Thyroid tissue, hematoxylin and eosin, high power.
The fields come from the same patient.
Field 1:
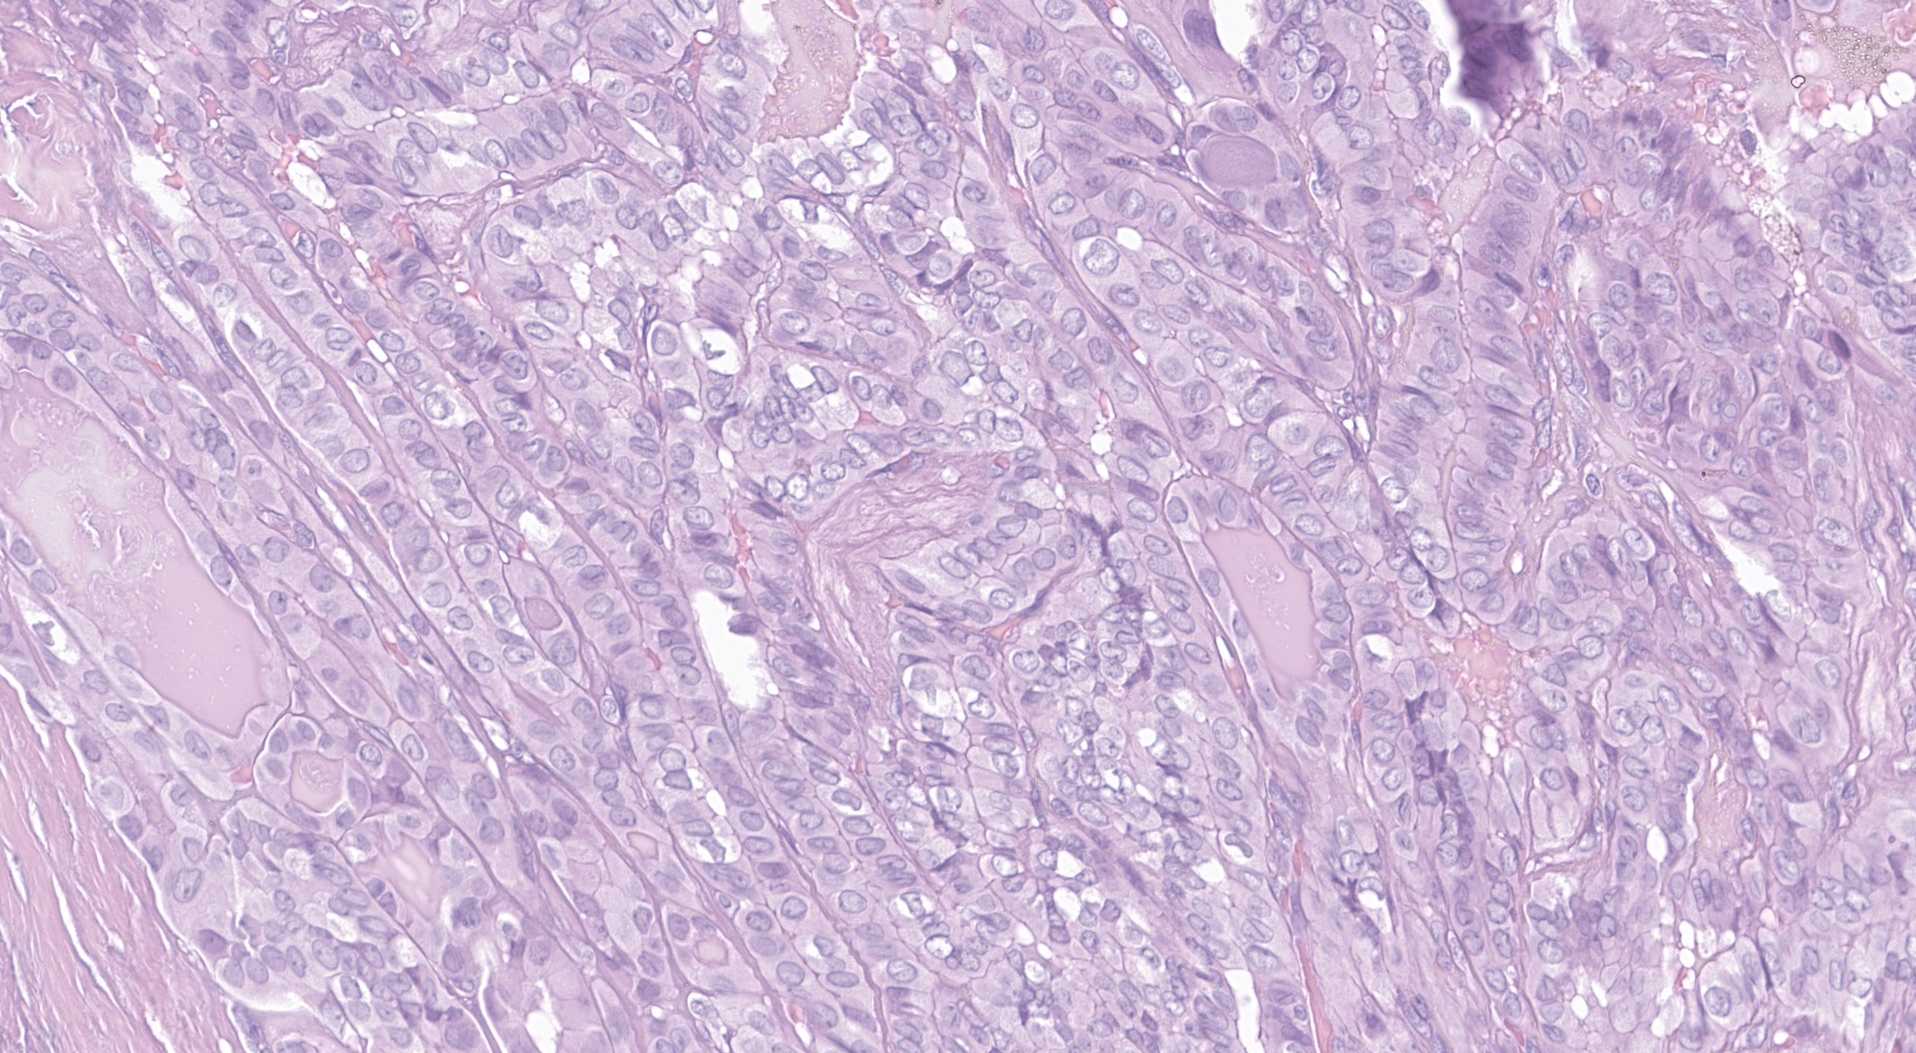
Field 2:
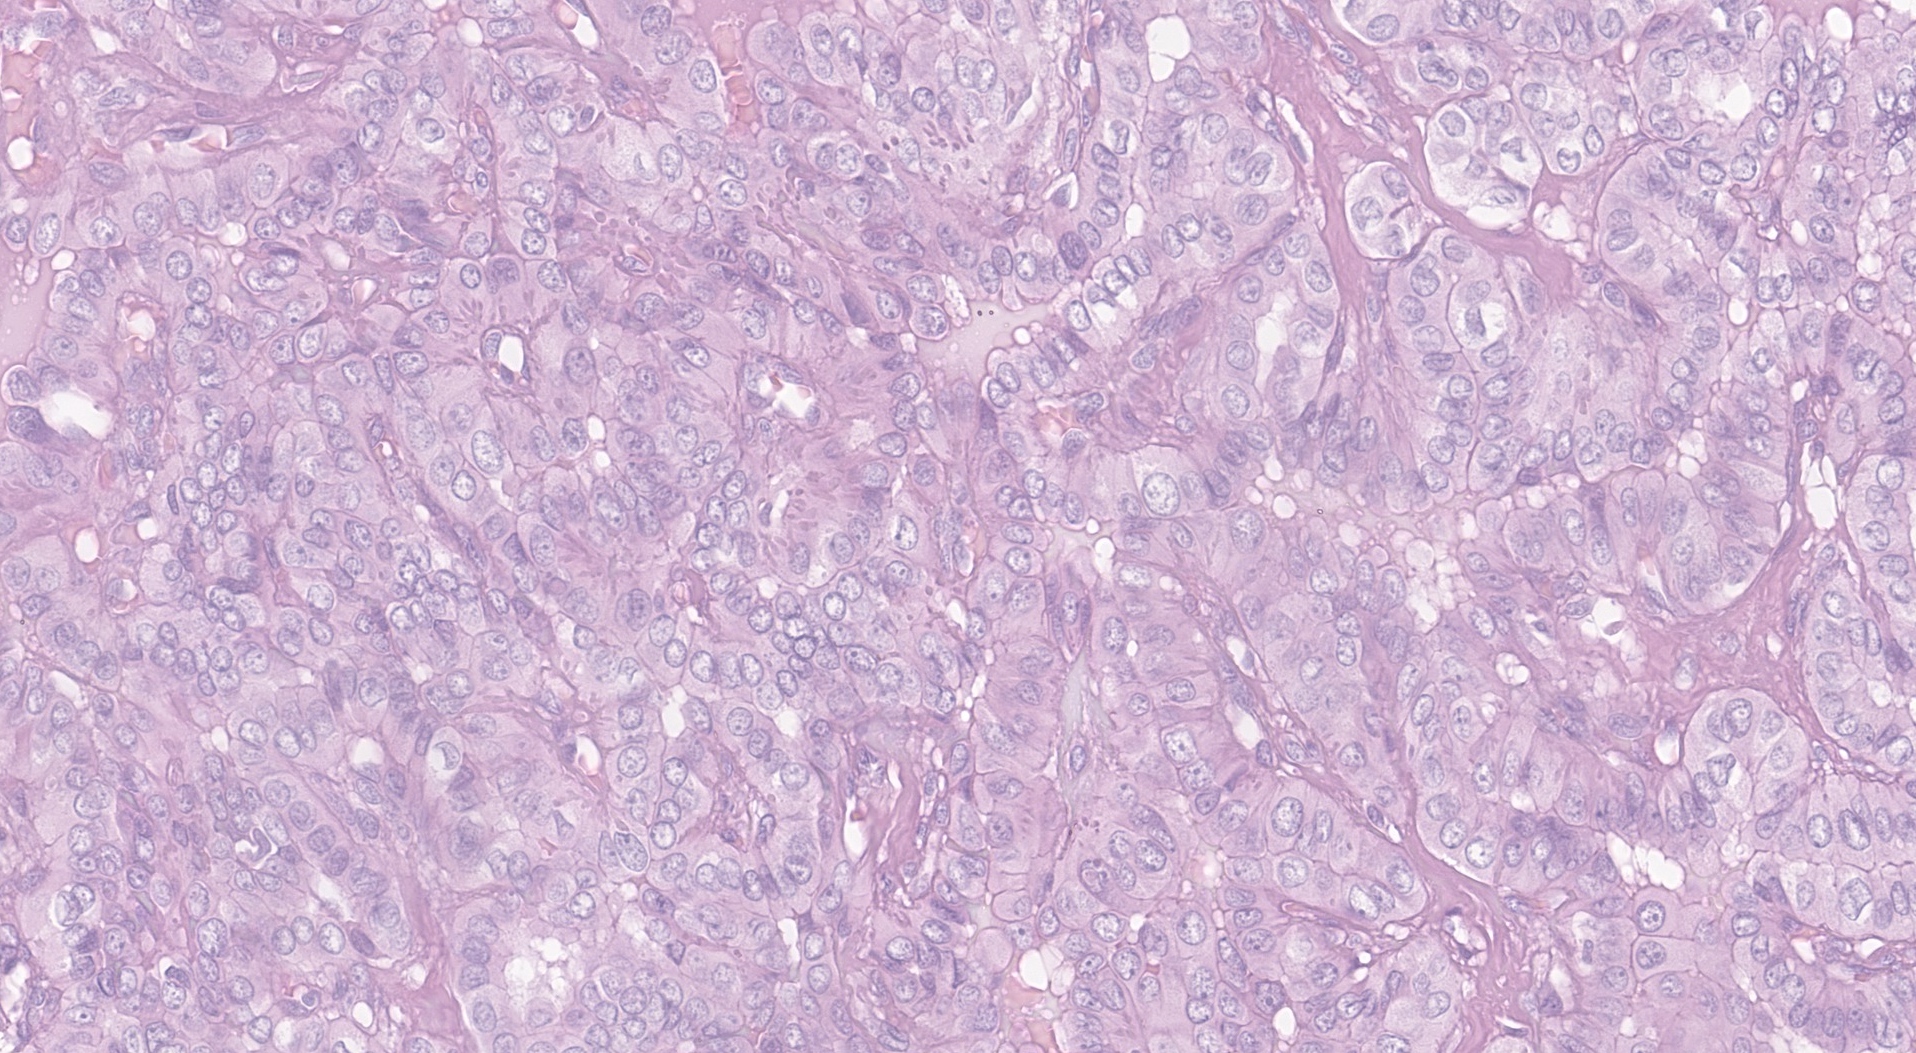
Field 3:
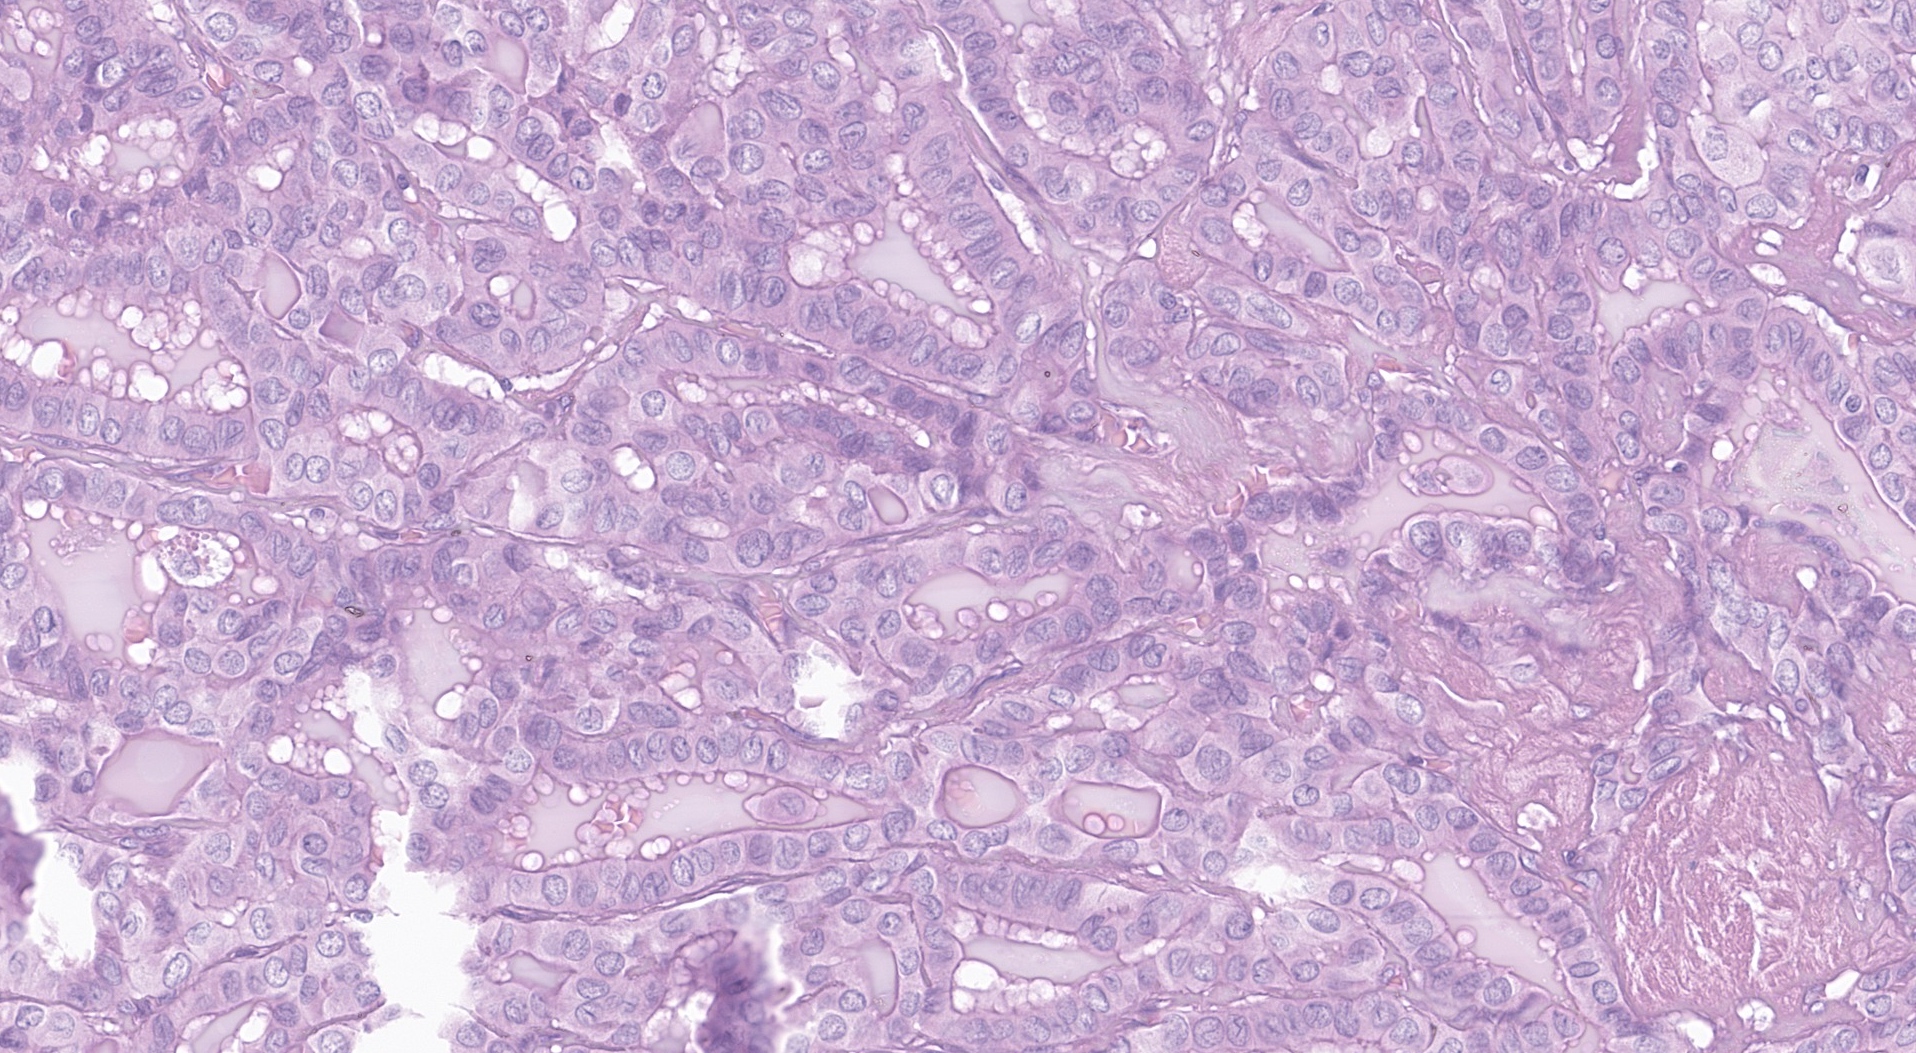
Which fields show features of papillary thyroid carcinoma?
Fields 1, 2 and 3.